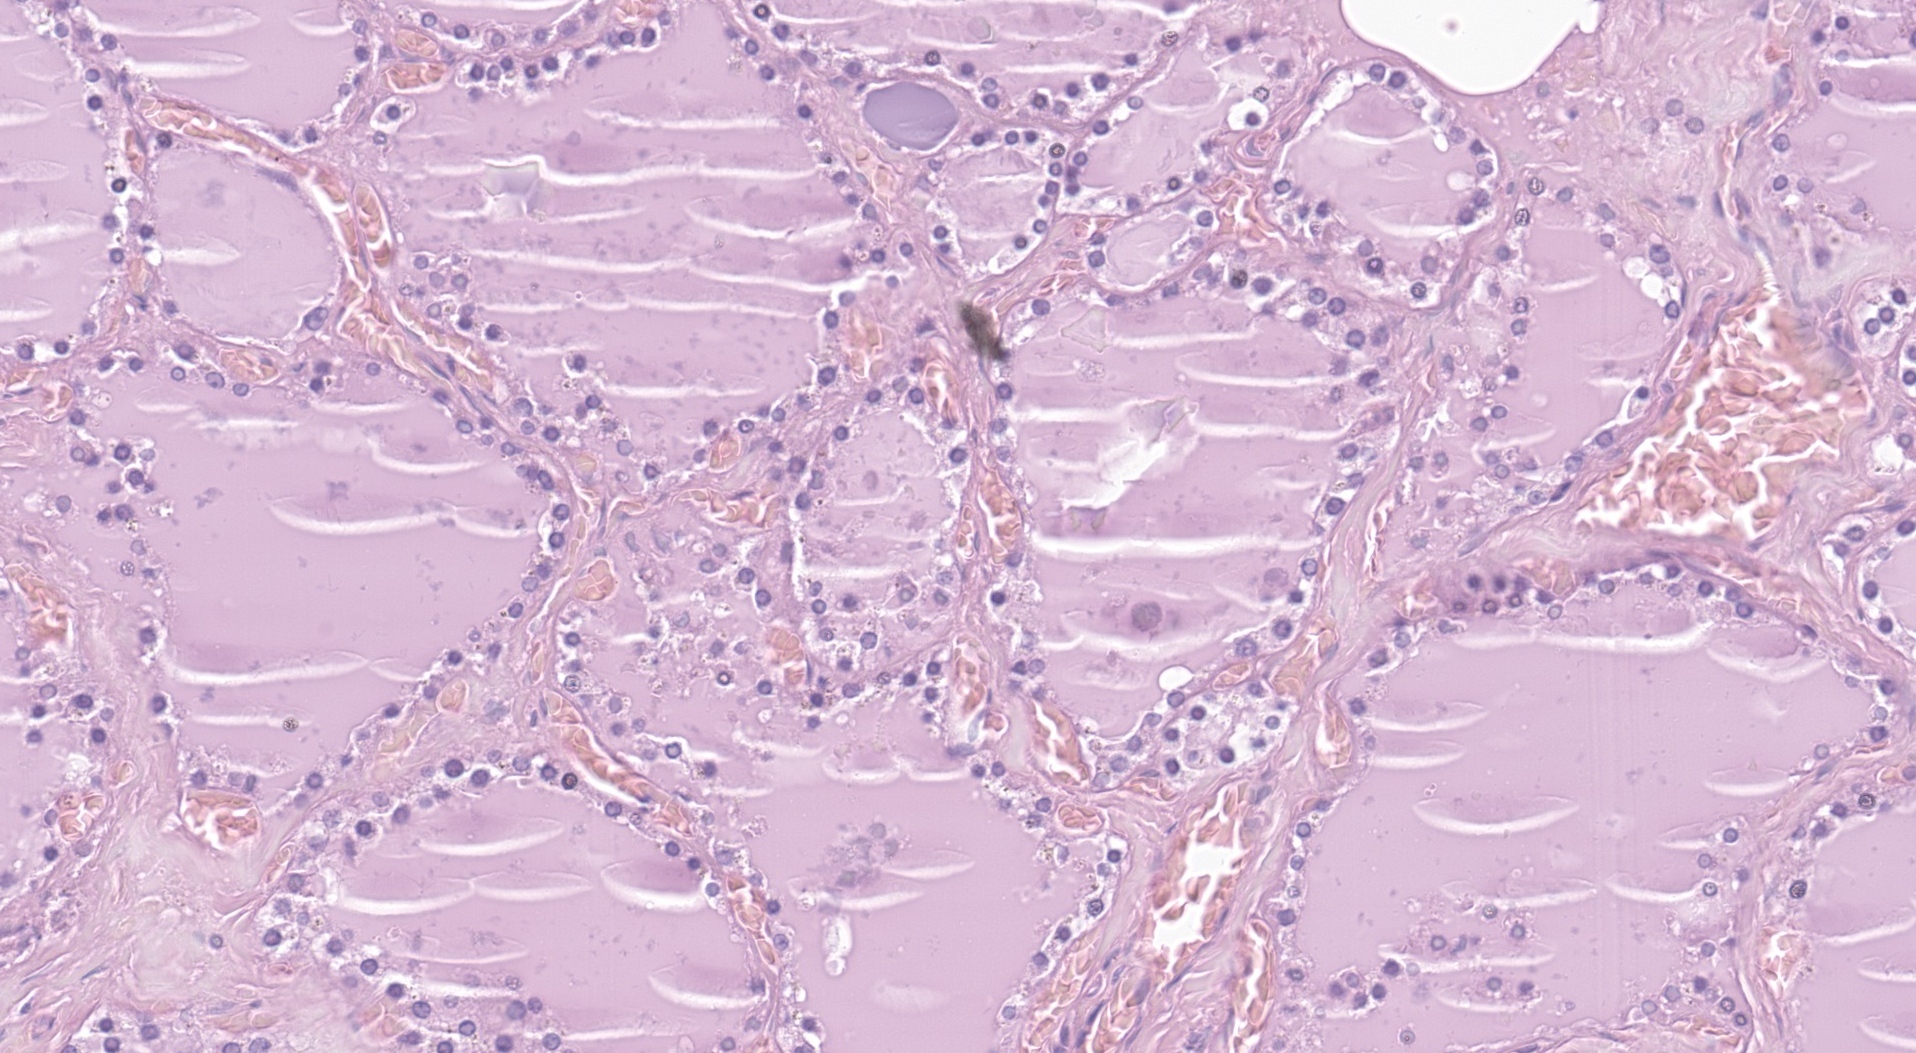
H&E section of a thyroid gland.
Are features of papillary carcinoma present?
No. There are no features of papillary thyroid carcinoma.